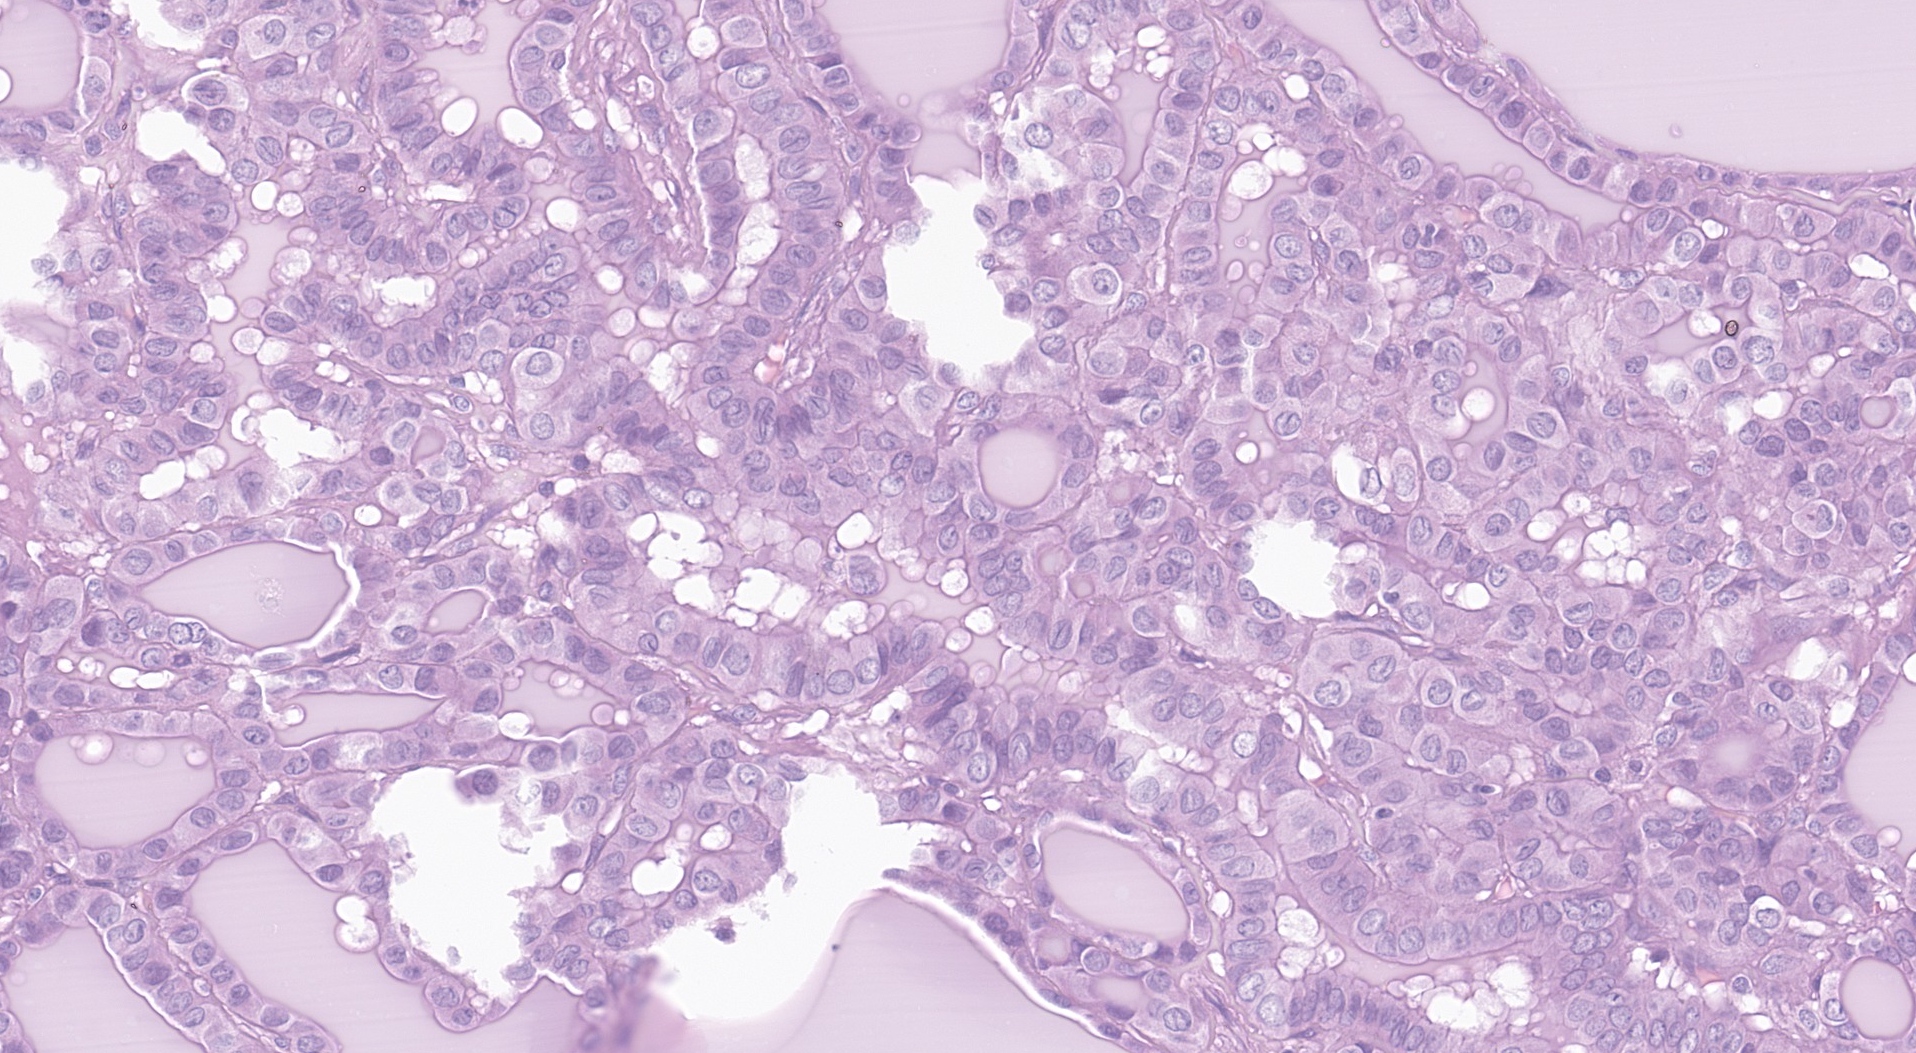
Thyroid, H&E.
Findings: consistent with papillary carcinoma.